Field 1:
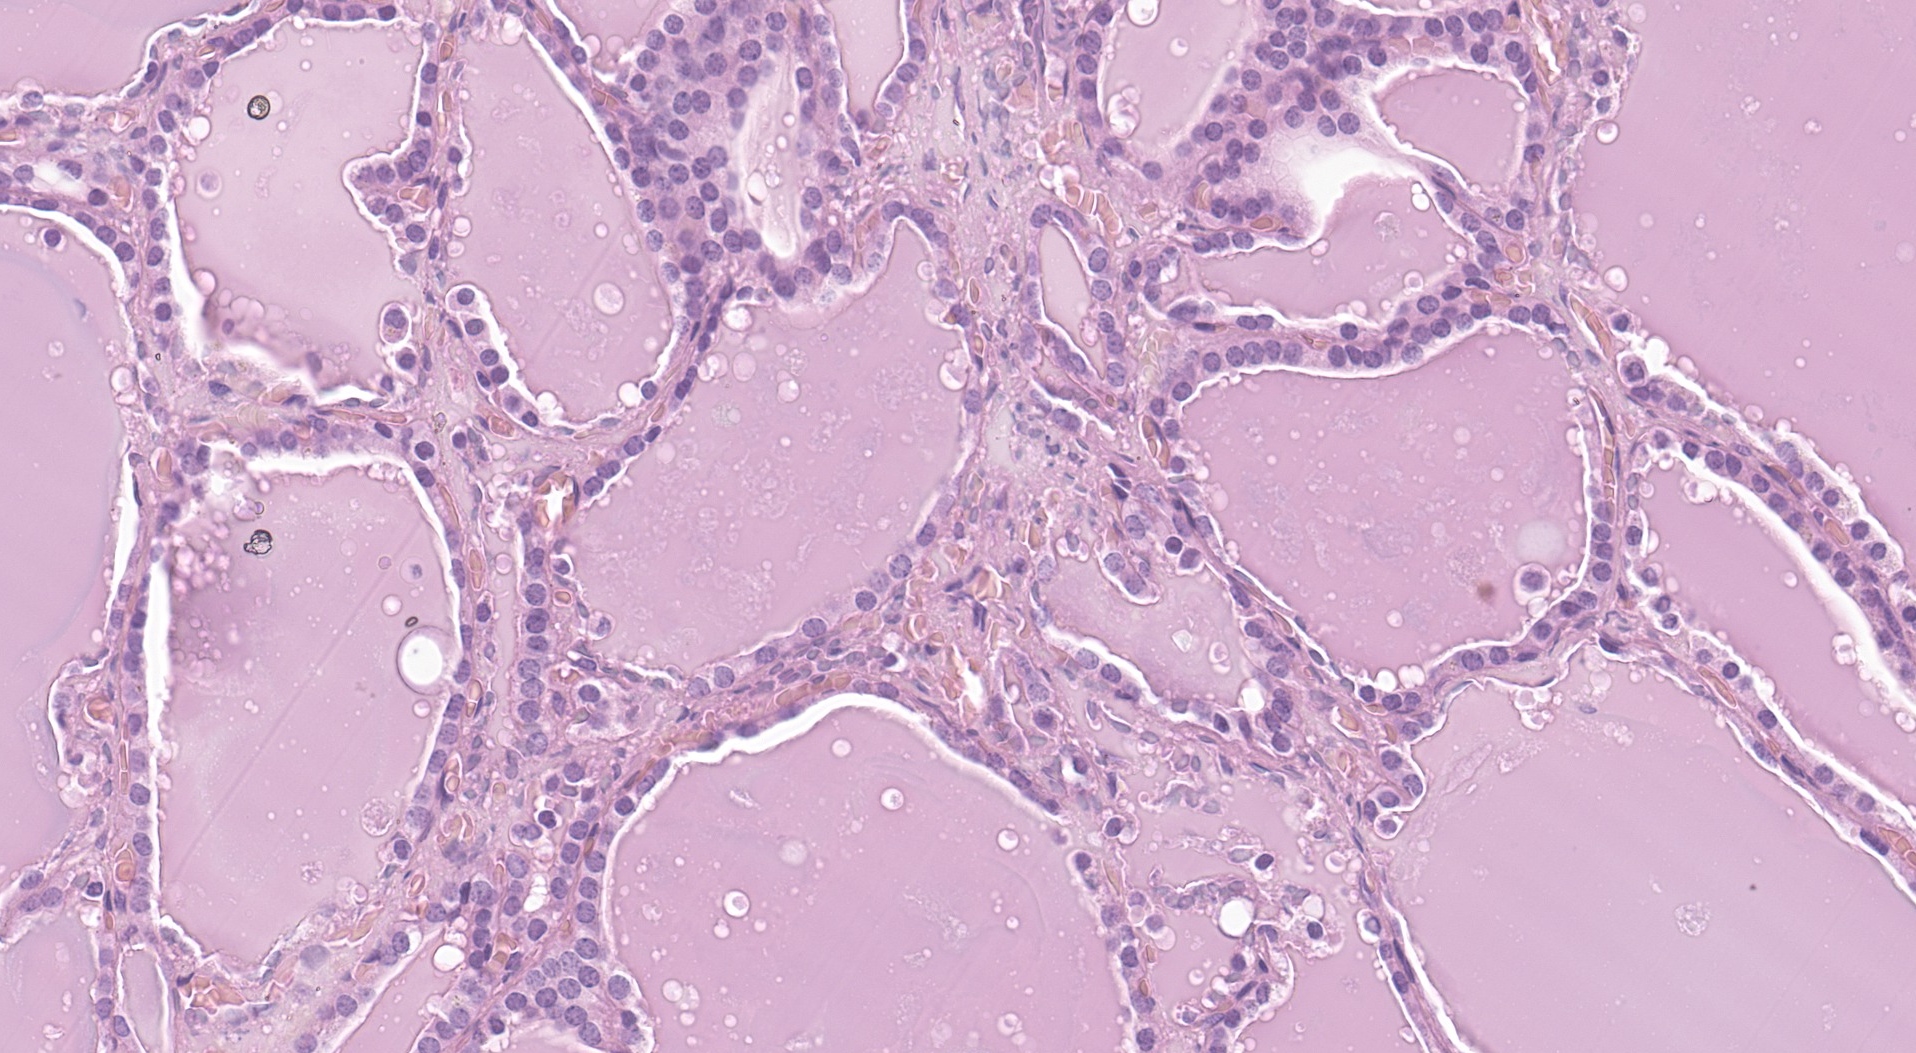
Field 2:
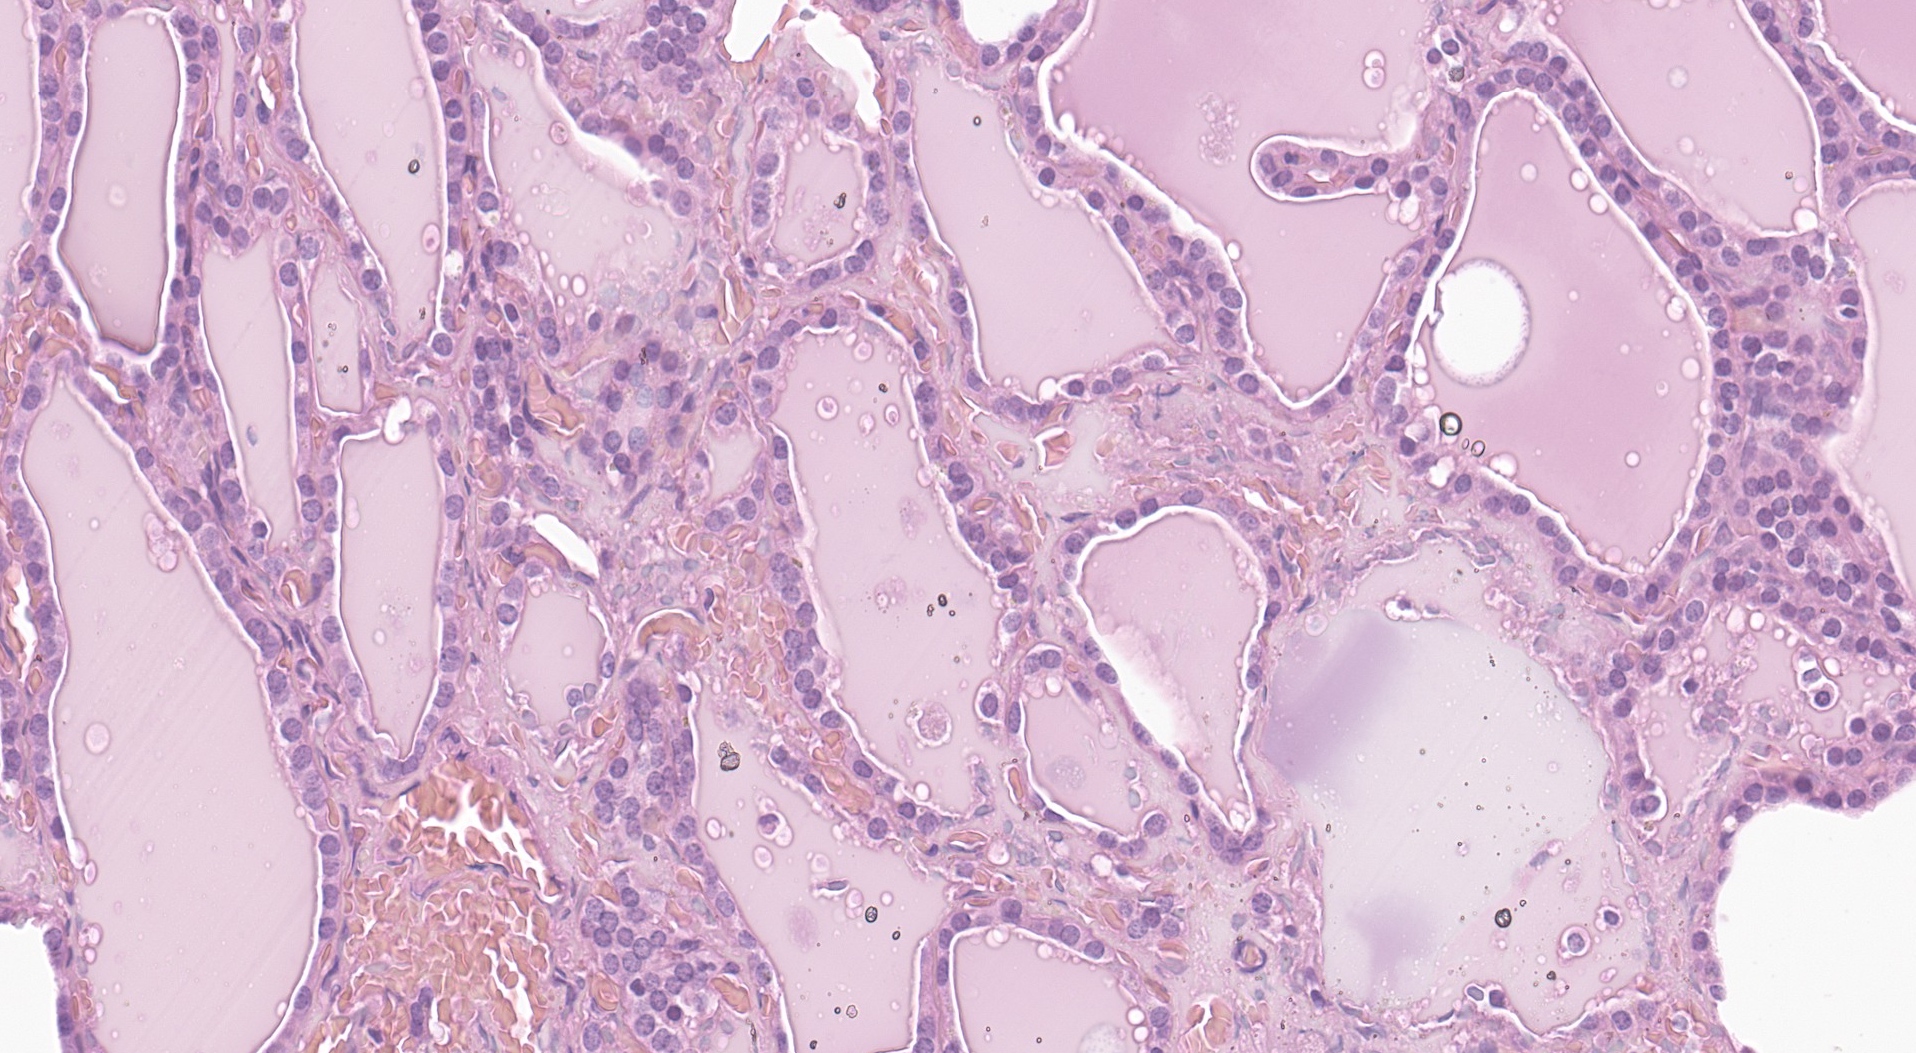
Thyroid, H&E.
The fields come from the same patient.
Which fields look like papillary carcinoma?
None of them.